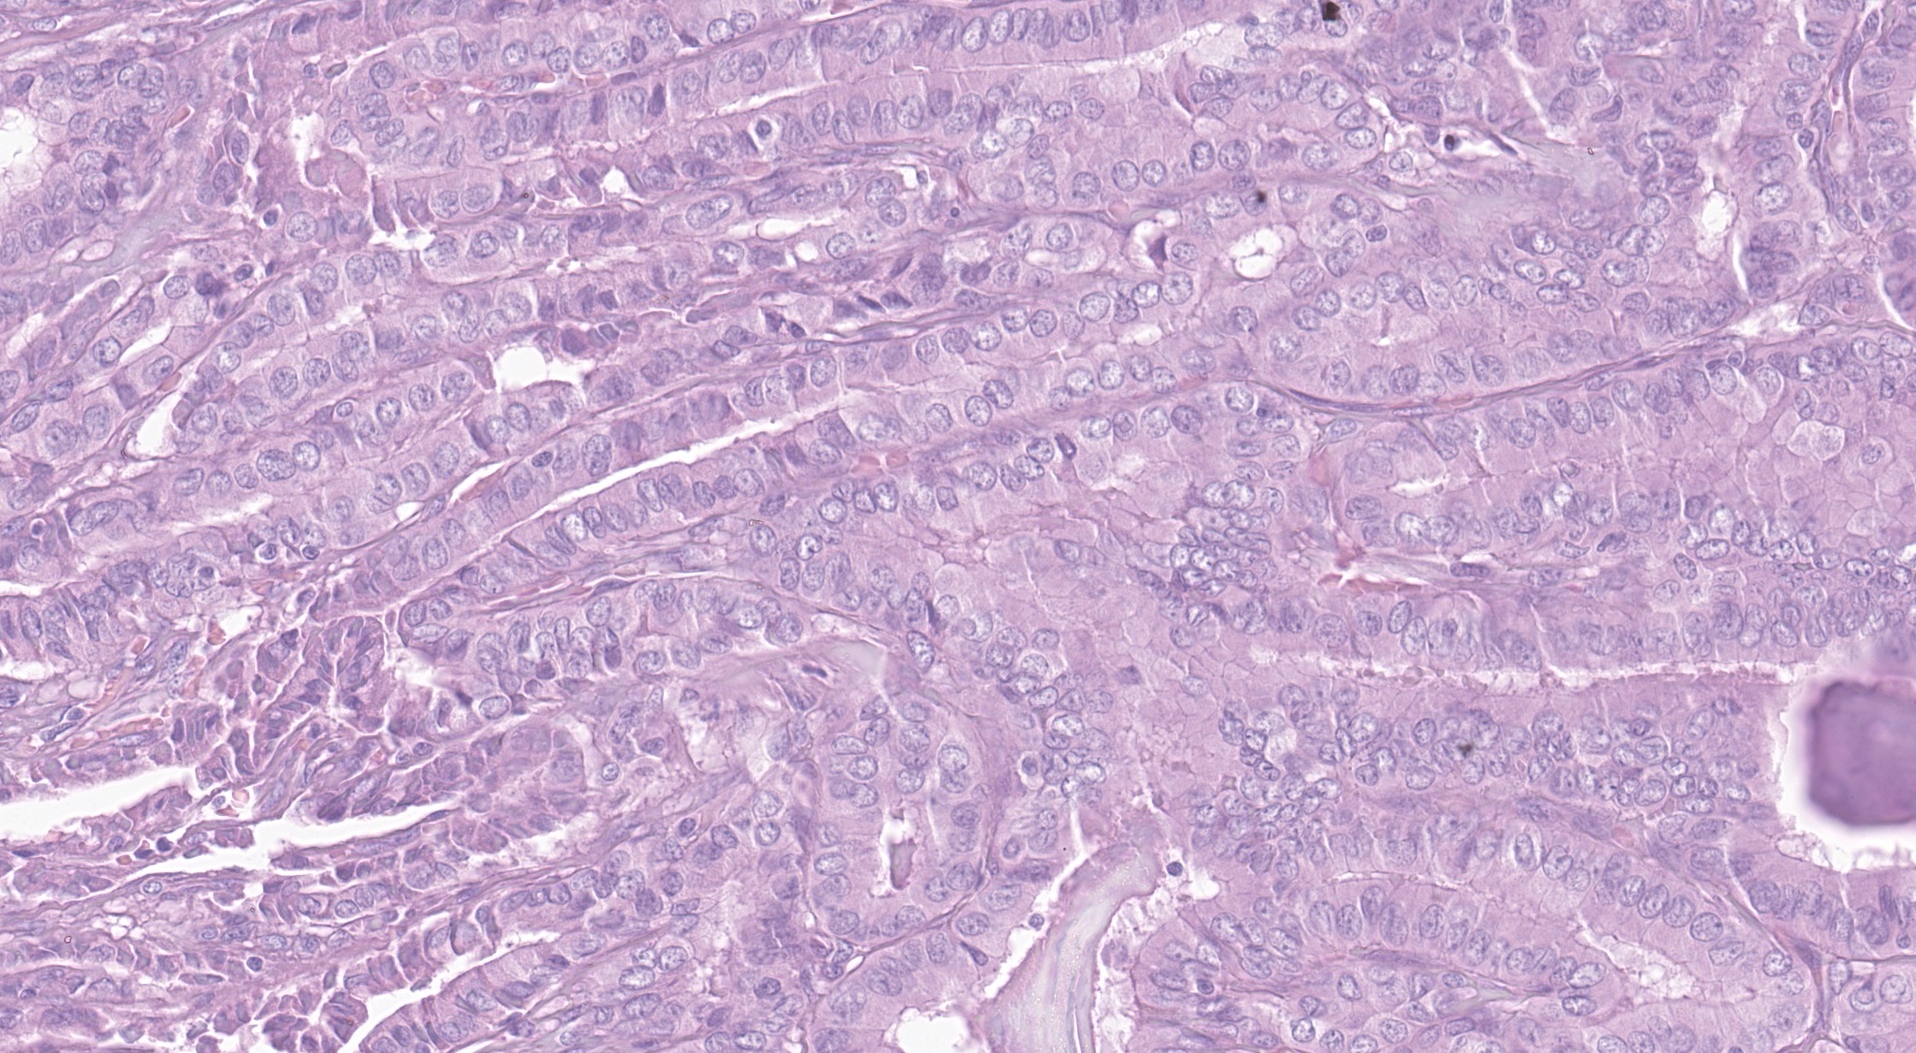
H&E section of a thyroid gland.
Findings: features of papillary thyroid carcinoma.